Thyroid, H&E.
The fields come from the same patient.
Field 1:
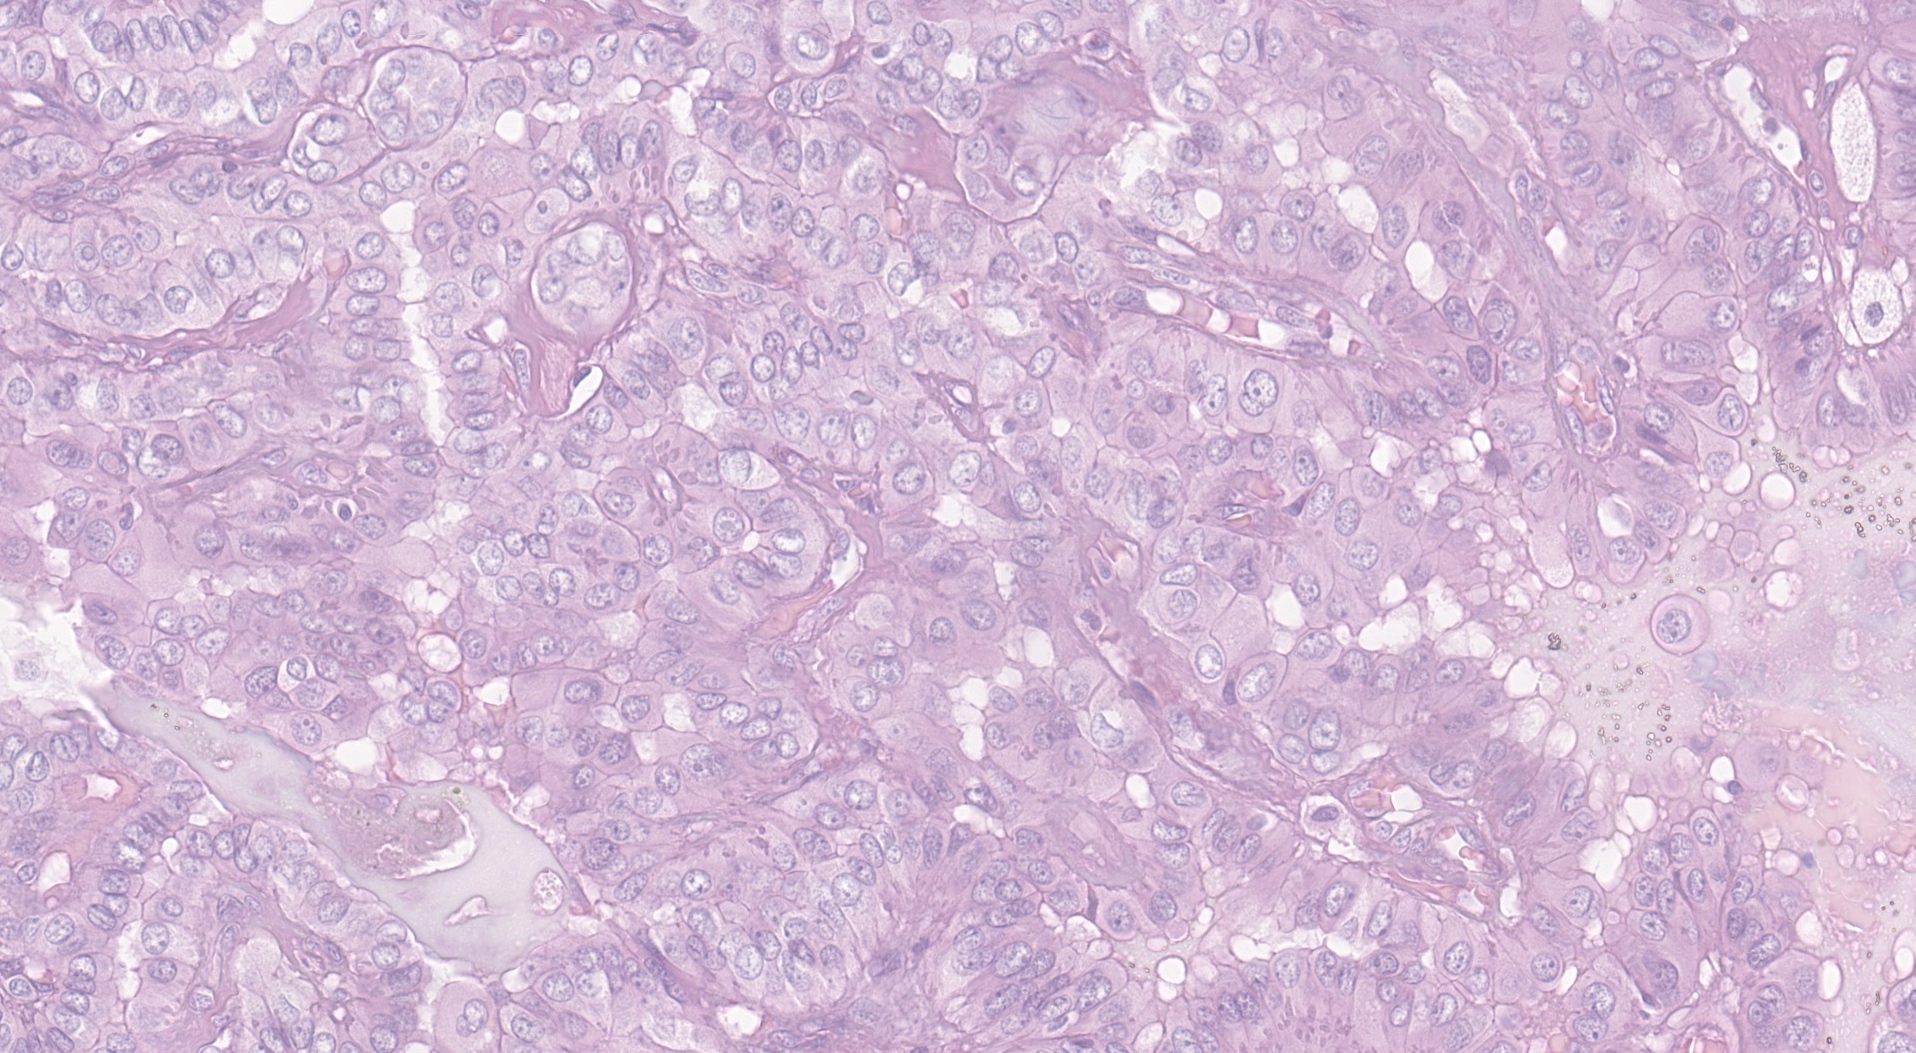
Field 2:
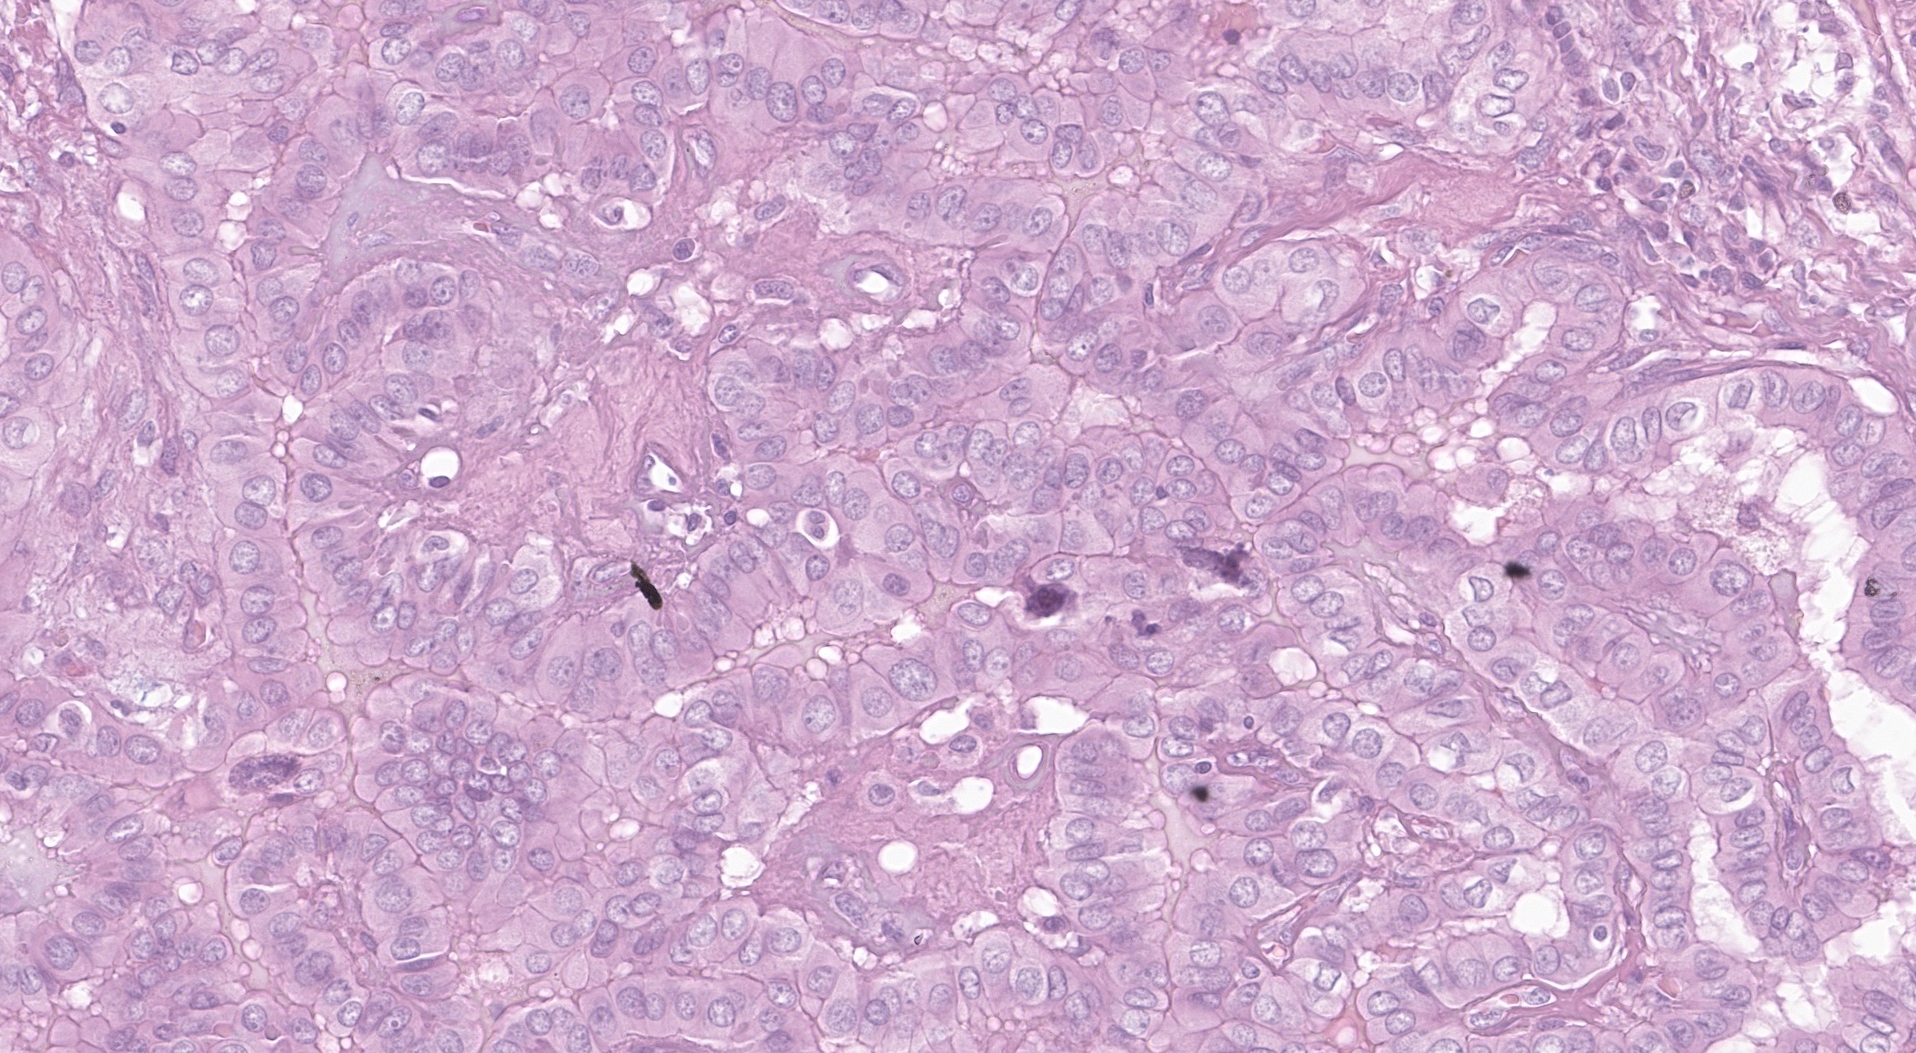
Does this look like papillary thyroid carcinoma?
Yes. The appearance is that of papillary thyroid carcinoma.